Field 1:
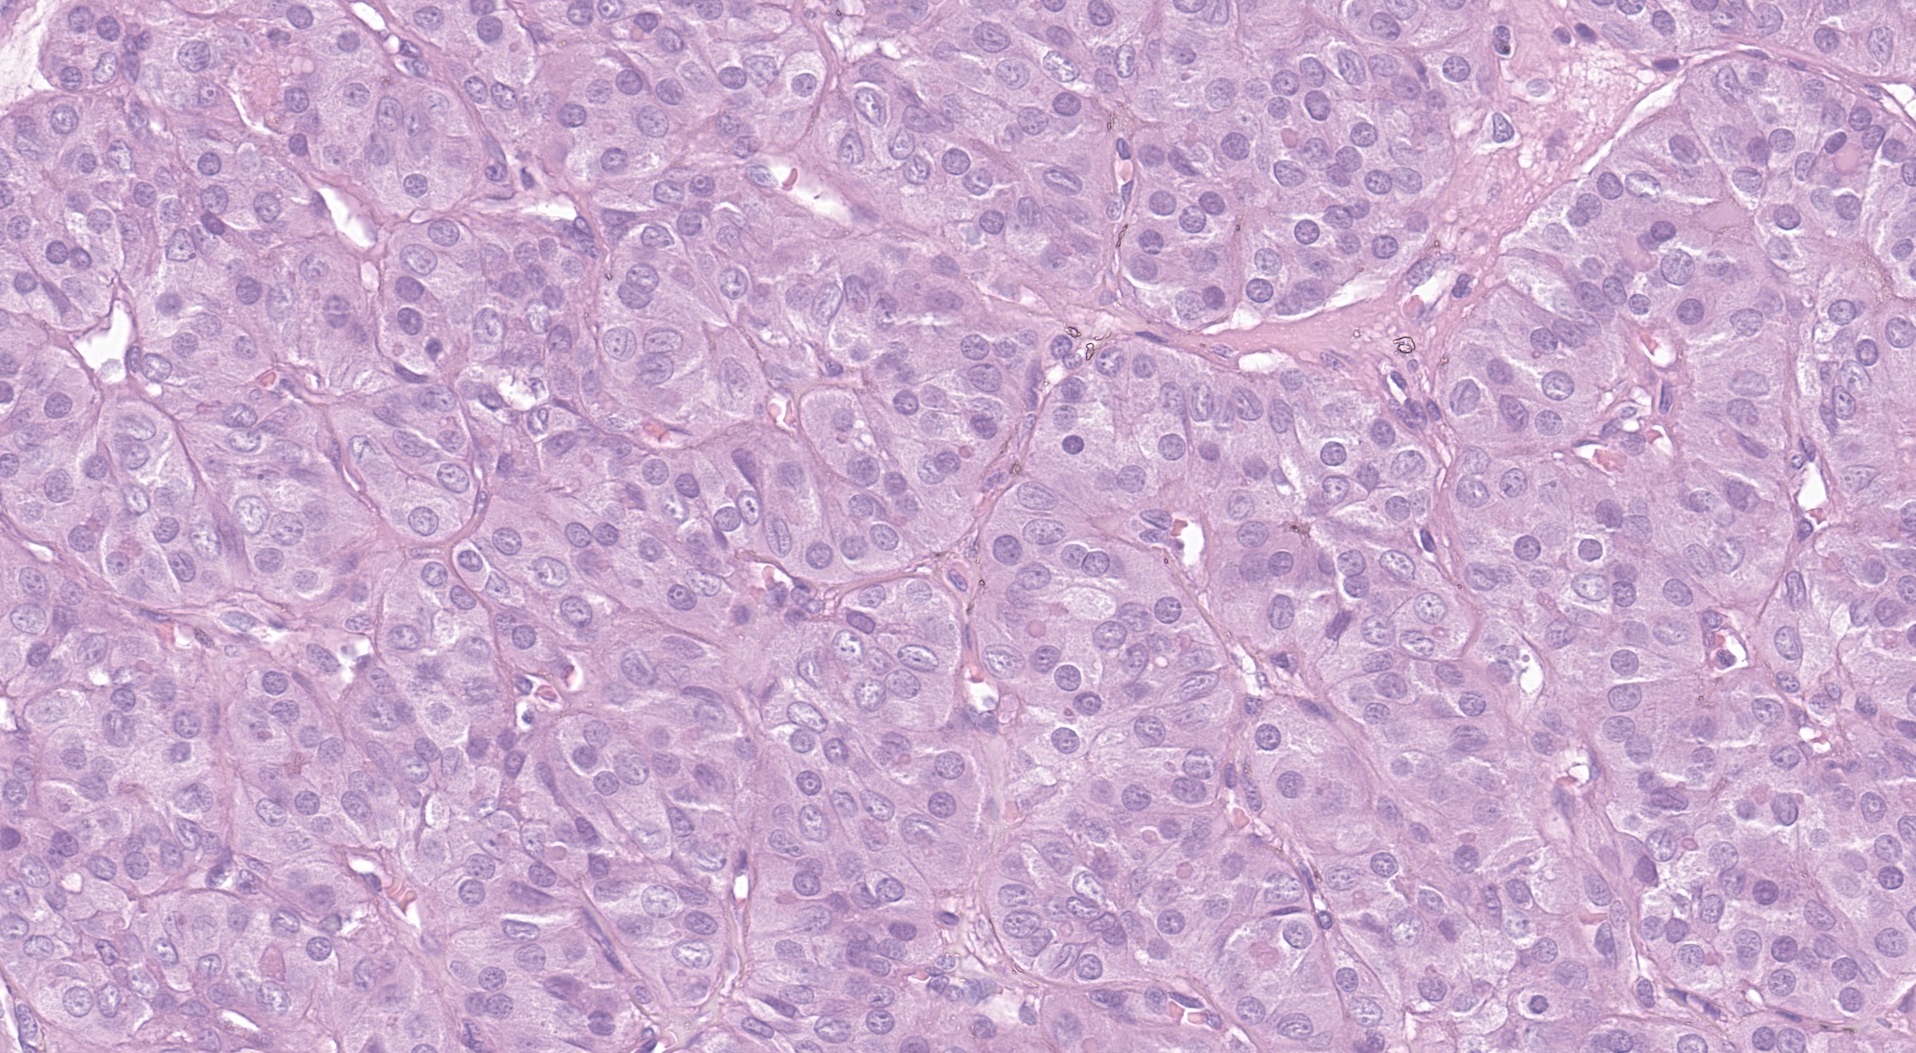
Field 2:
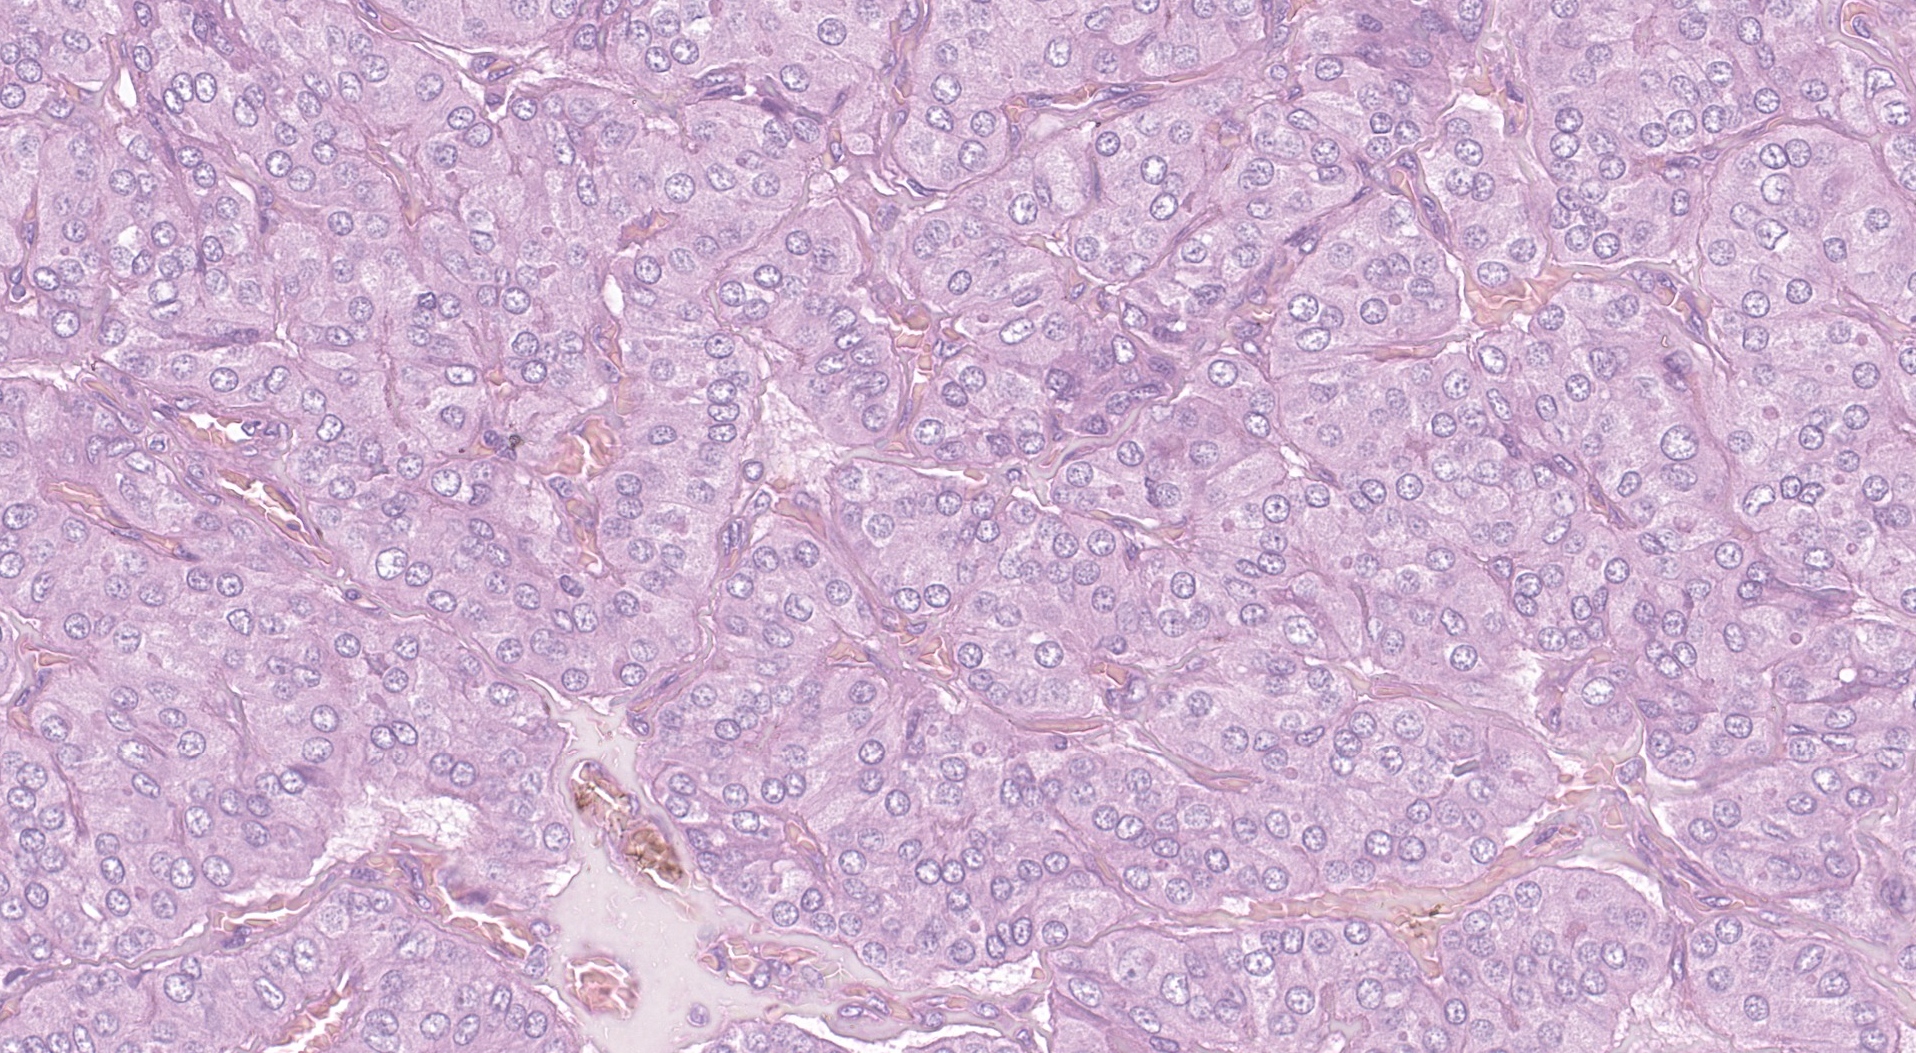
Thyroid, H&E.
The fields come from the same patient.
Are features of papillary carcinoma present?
Yes. The appearance is that of papillary thyroid carcinoma.